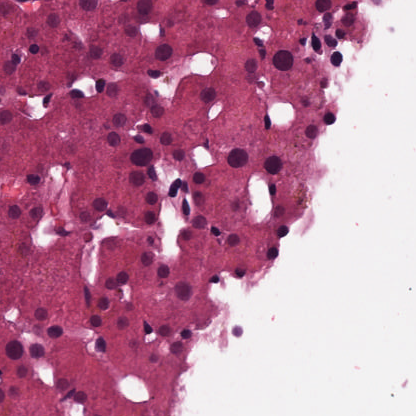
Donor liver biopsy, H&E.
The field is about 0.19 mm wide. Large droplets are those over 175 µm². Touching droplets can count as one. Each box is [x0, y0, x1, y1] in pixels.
Steatosis: under 0.5% of the tissue area
Pattern: a single small droplet
Droplets: 1 small droplet